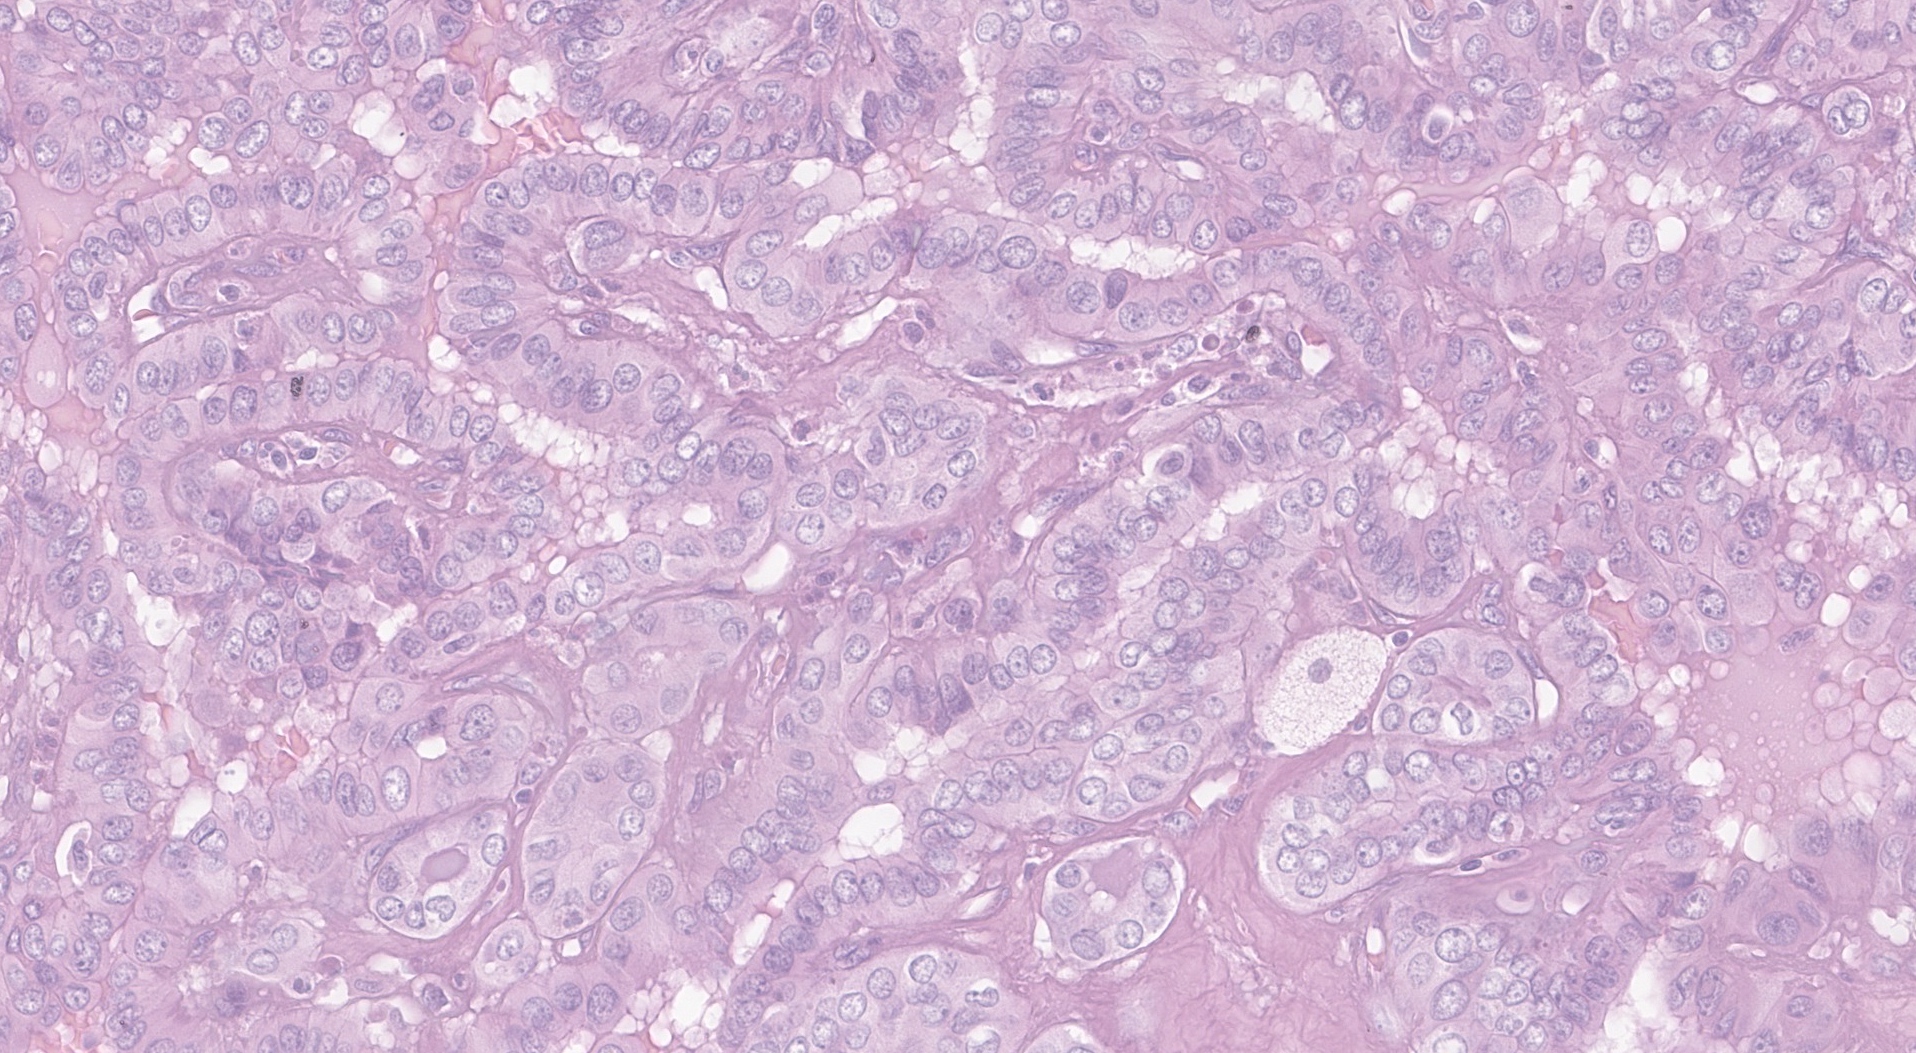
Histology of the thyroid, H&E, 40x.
Impression: features of papillary thyroid carcinoma.